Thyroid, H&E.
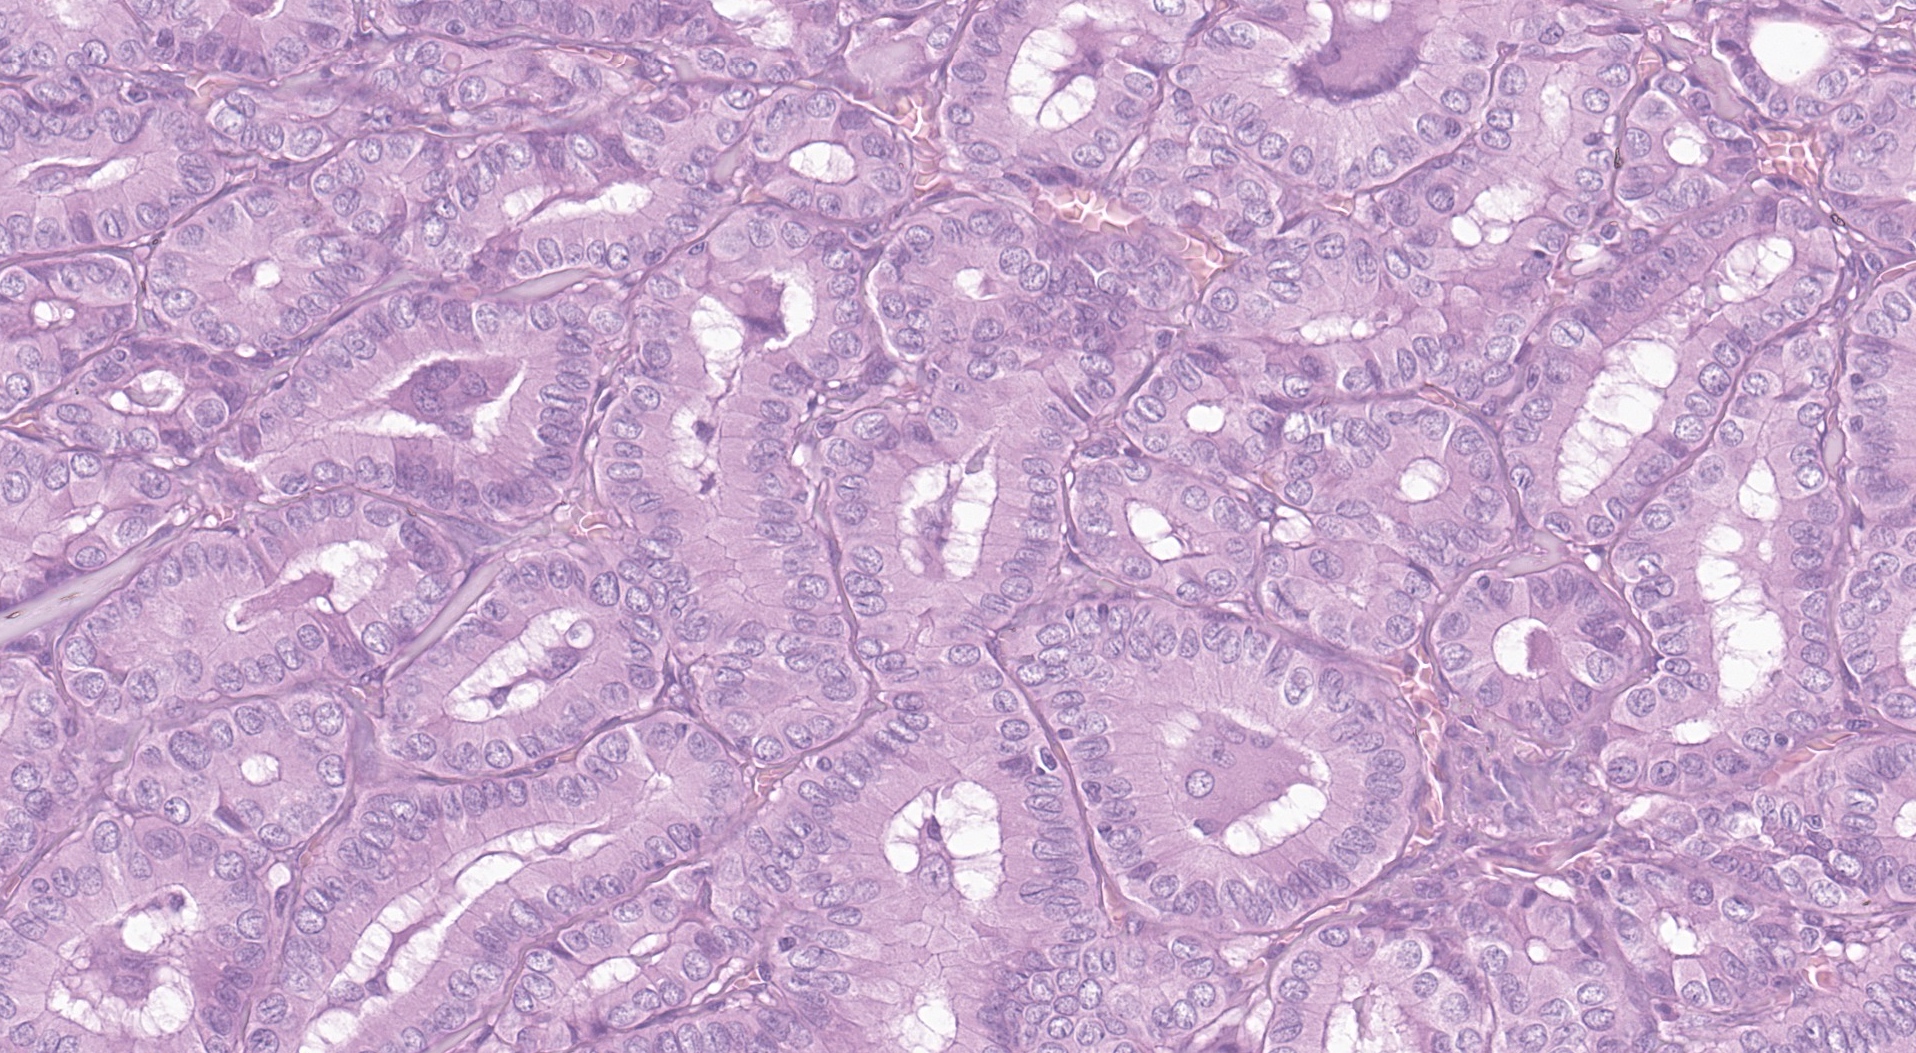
The tissue shows features of papillary thyroid carcinoma.